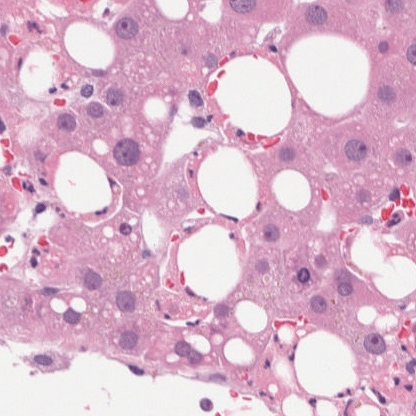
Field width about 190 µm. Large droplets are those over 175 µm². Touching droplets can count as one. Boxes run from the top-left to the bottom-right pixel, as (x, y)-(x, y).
Liver biopsy taken to judge a graft for transplant, hematoxylin and eosin.
Steatosis: about 22% of the tissue area
Pattern: mostly large droplets by area
Droplets: 10 large droplets (about 18% of the tissue) and about 40 small droplets